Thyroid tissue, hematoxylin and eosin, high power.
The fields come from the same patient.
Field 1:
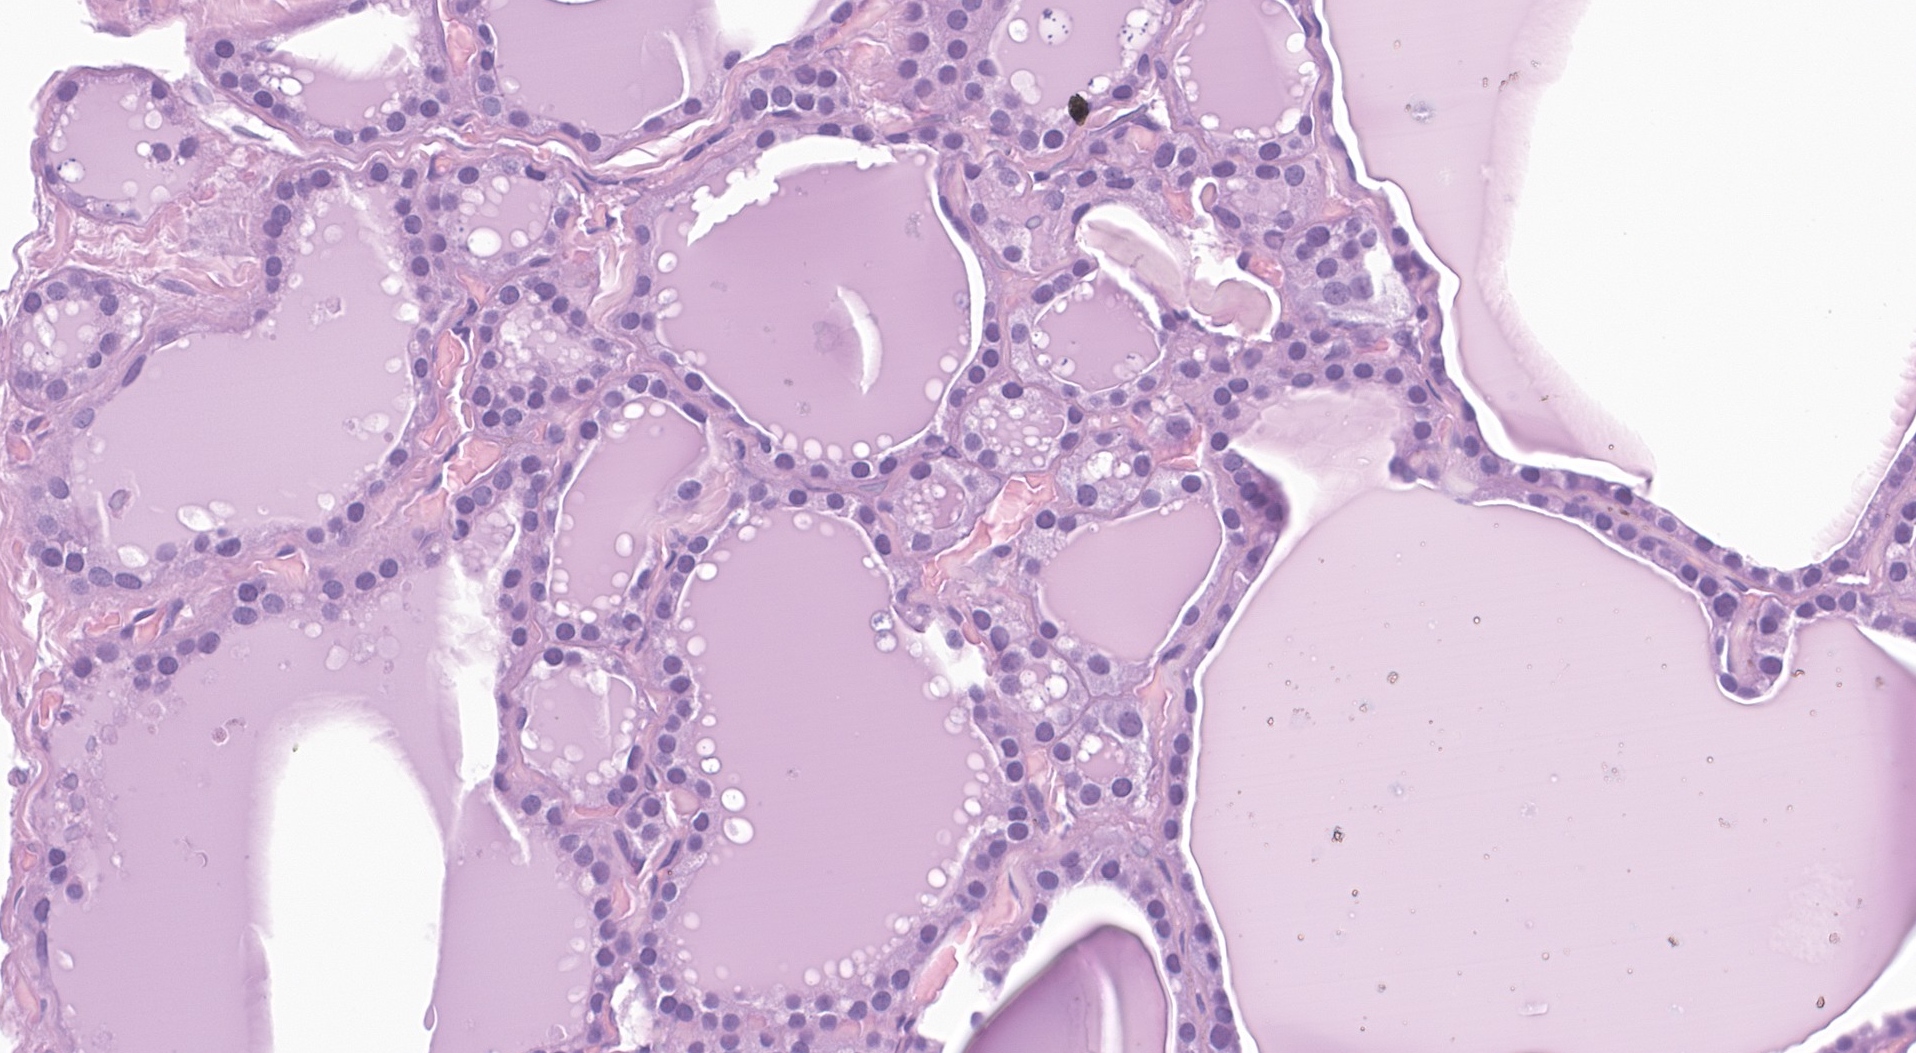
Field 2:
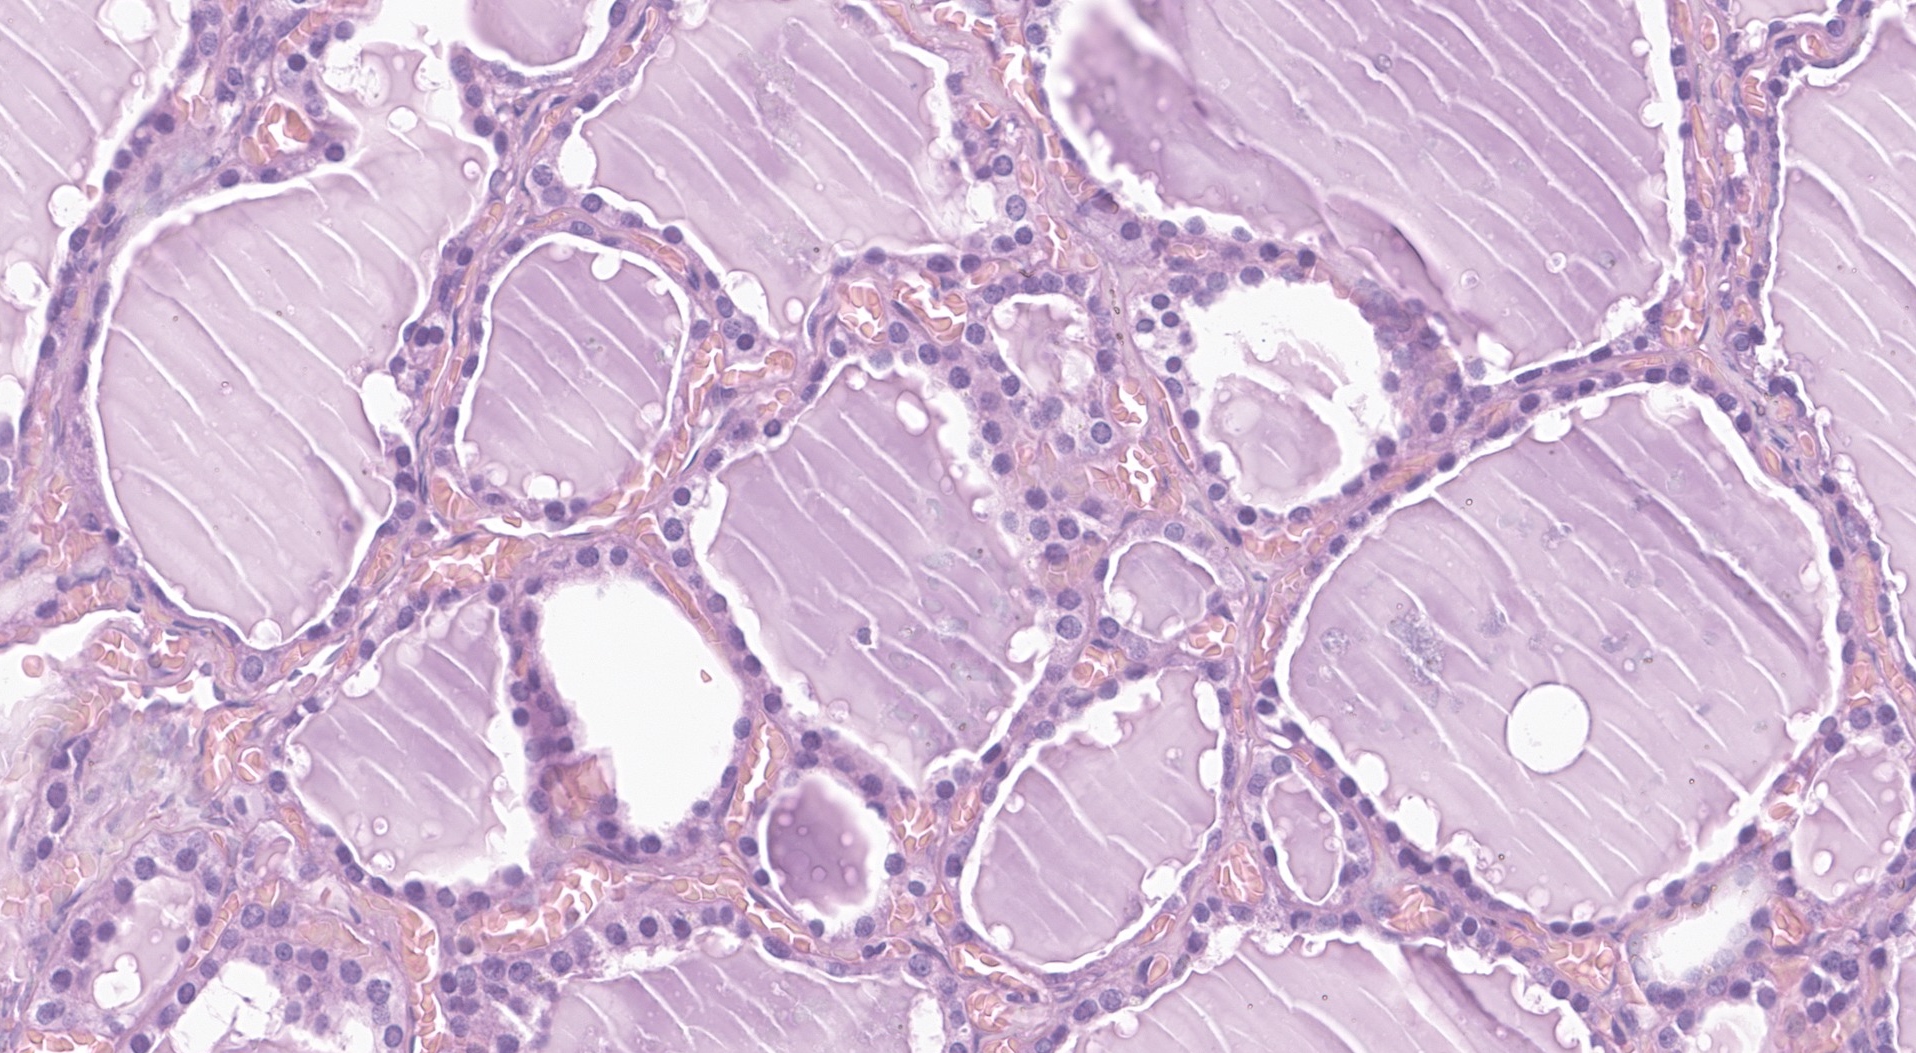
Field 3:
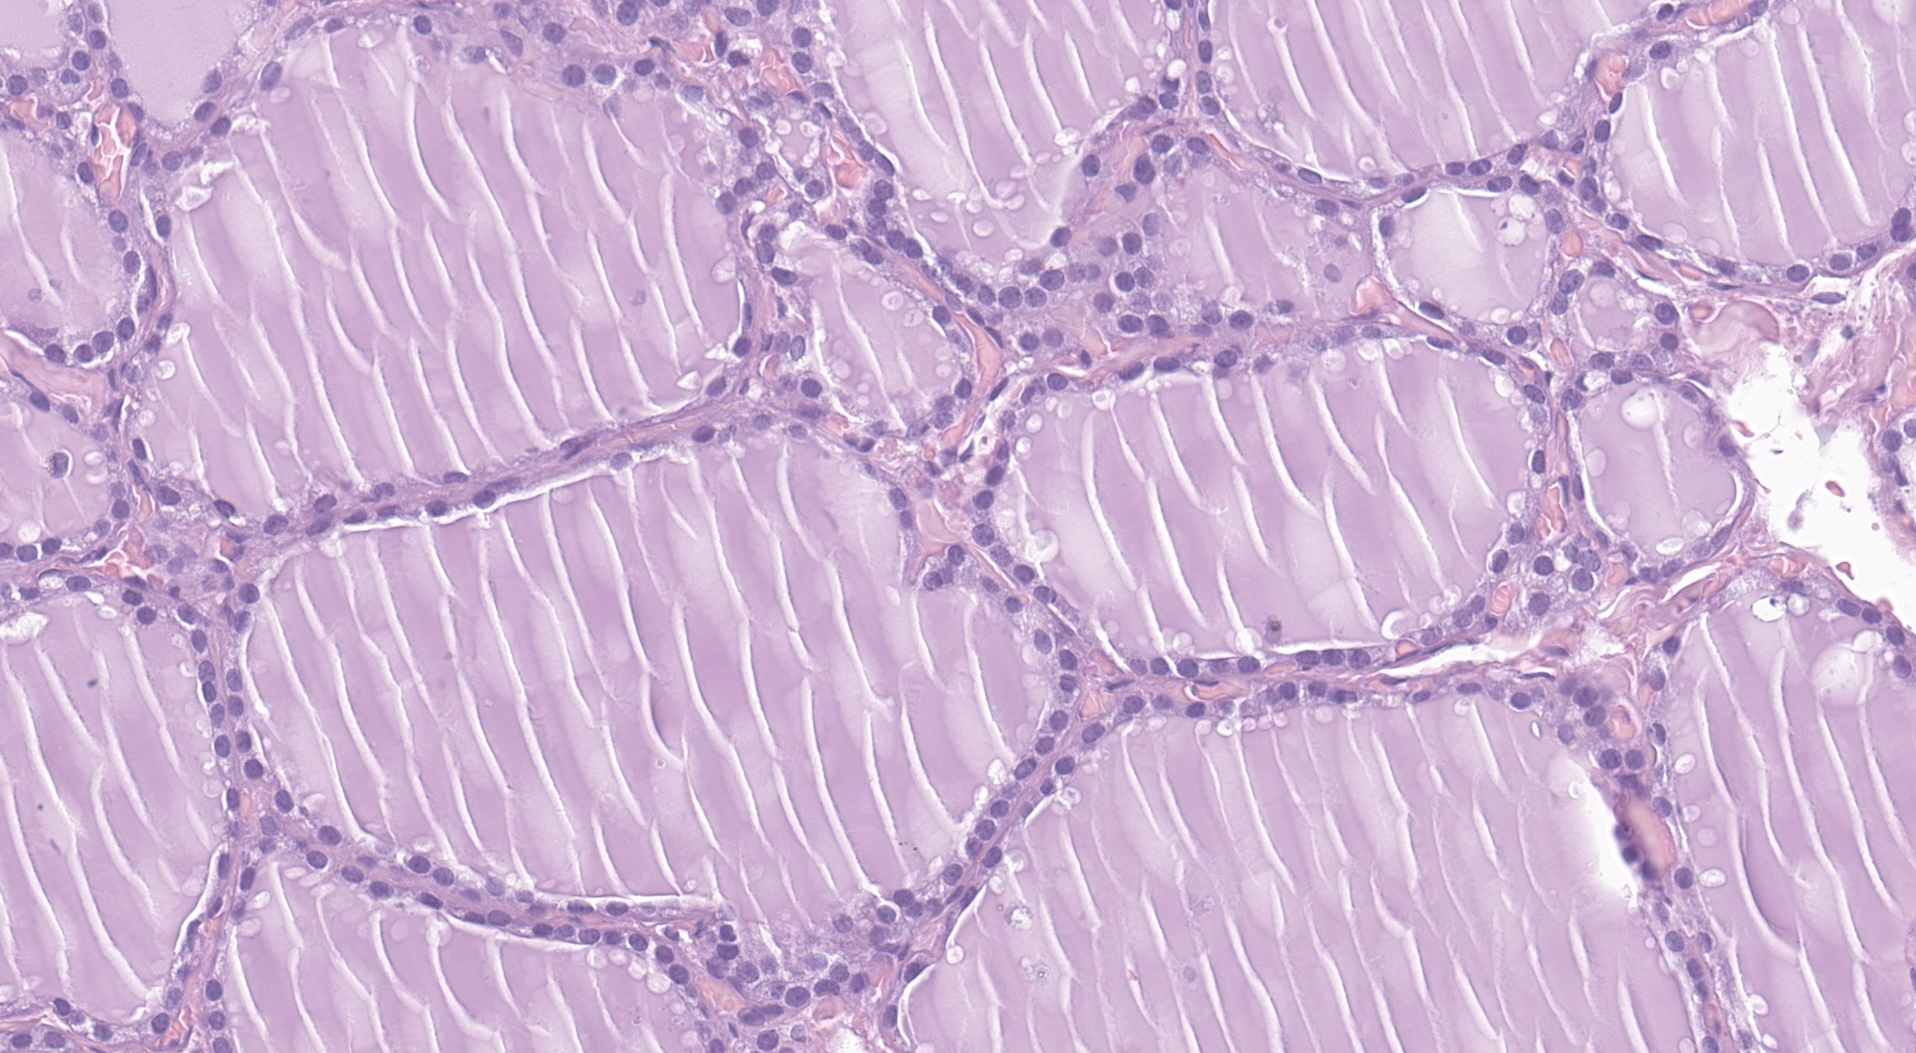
Features of papillary thyroid carcinoma are not seen.